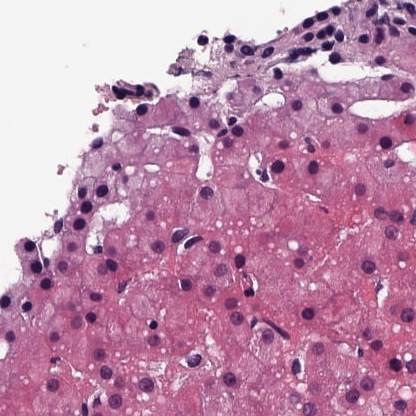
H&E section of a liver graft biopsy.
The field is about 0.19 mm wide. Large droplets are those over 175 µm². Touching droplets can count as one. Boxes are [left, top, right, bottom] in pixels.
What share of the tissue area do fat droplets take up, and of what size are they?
About 1.5%.
Only small droplets, about 70 in all.